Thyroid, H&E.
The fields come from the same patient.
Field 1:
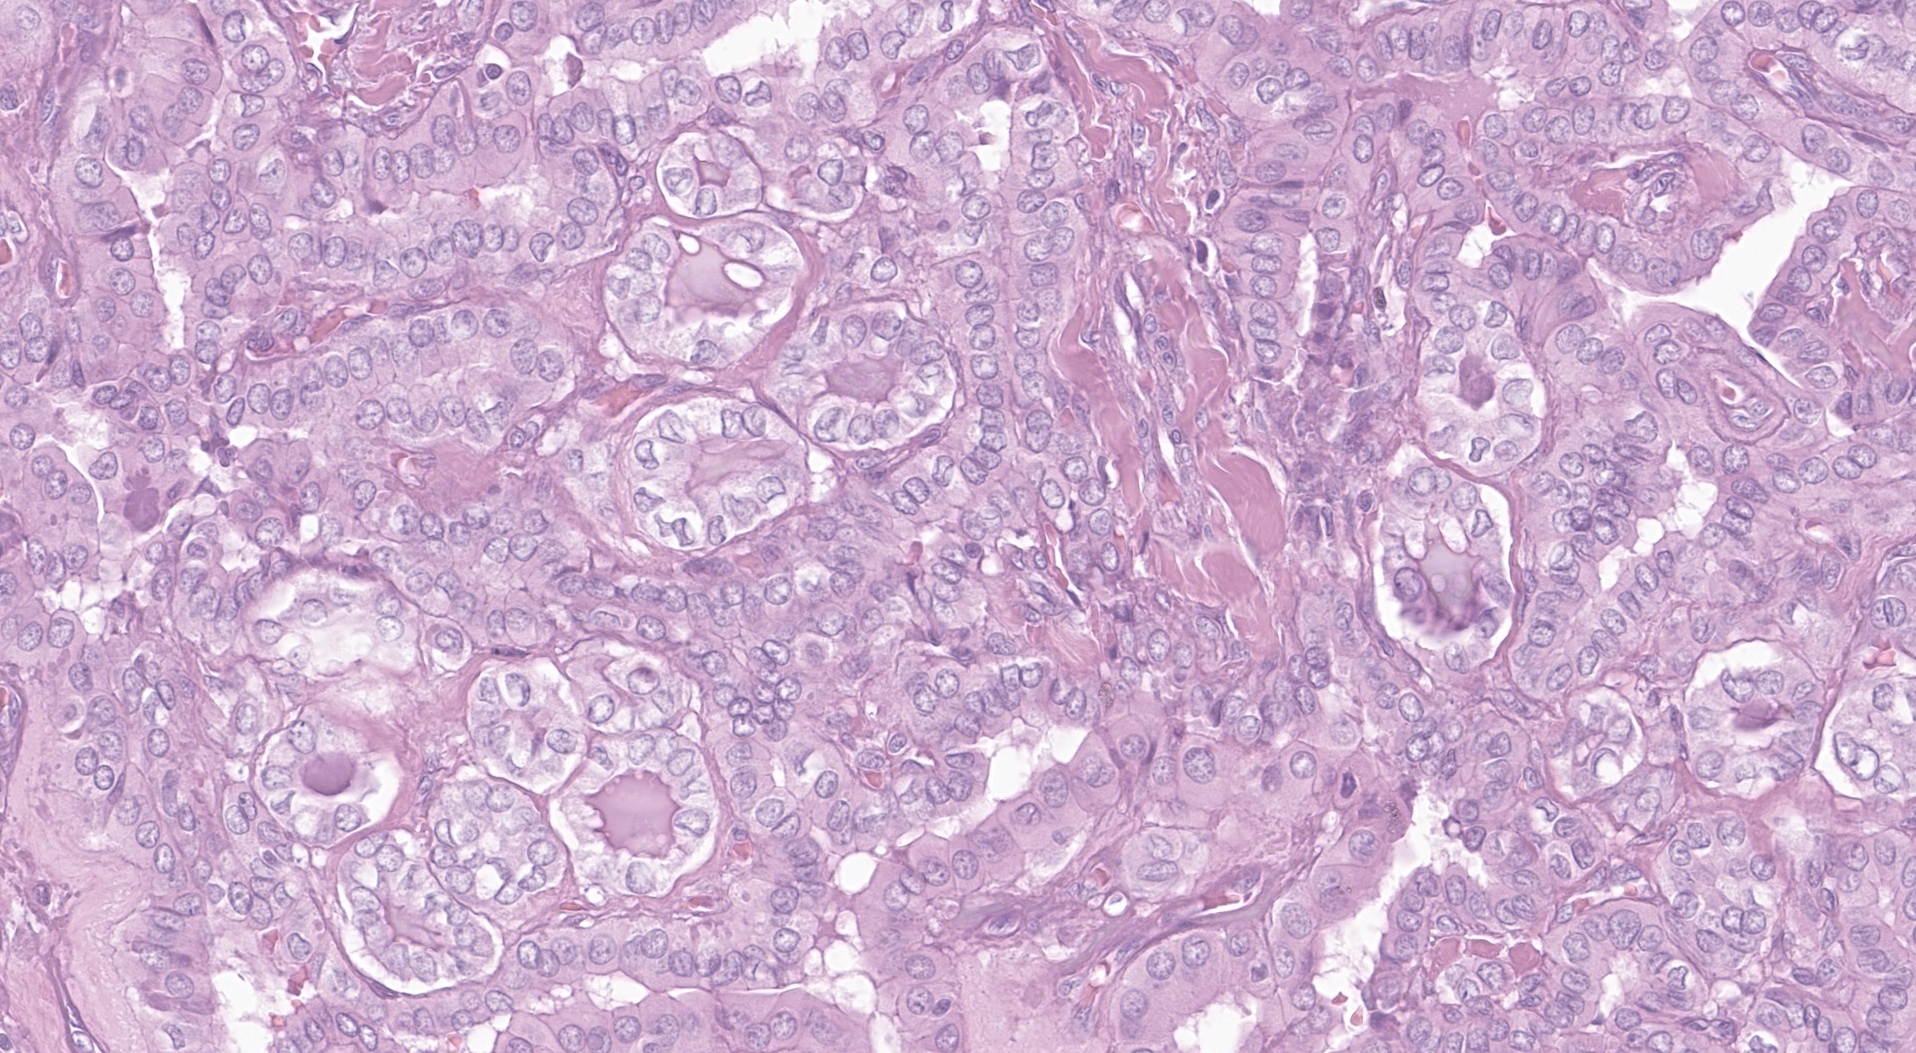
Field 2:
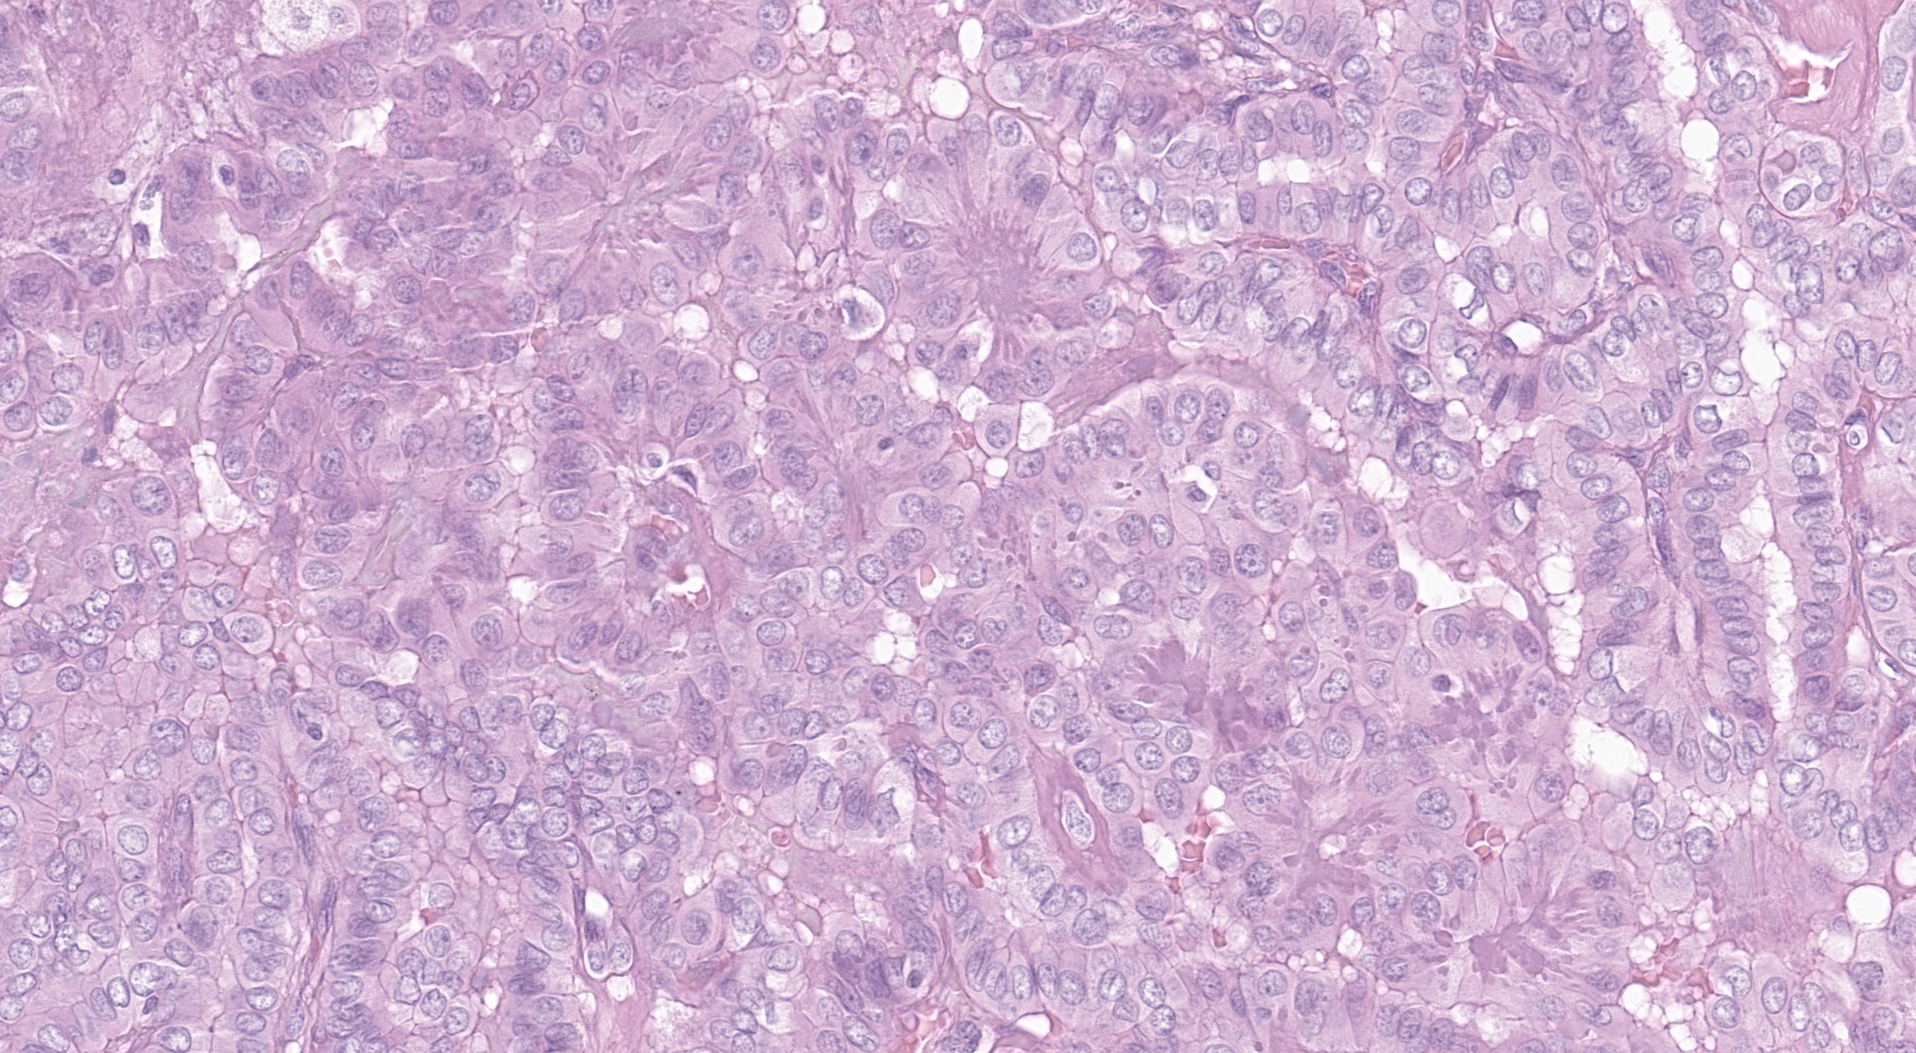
The findings are consistent with papillary carcinoma of the thyroid.